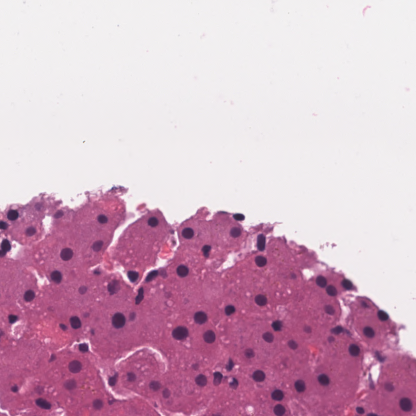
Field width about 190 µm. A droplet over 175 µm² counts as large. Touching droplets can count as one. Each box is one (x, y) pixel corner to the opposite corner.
Liver biopsy taken to judge a graft for transplant, hematoxylin and eosin.
Steatosis: under 0.5% of the tissue area
Pattern: only small droplets
Droplets: 4 small droplets